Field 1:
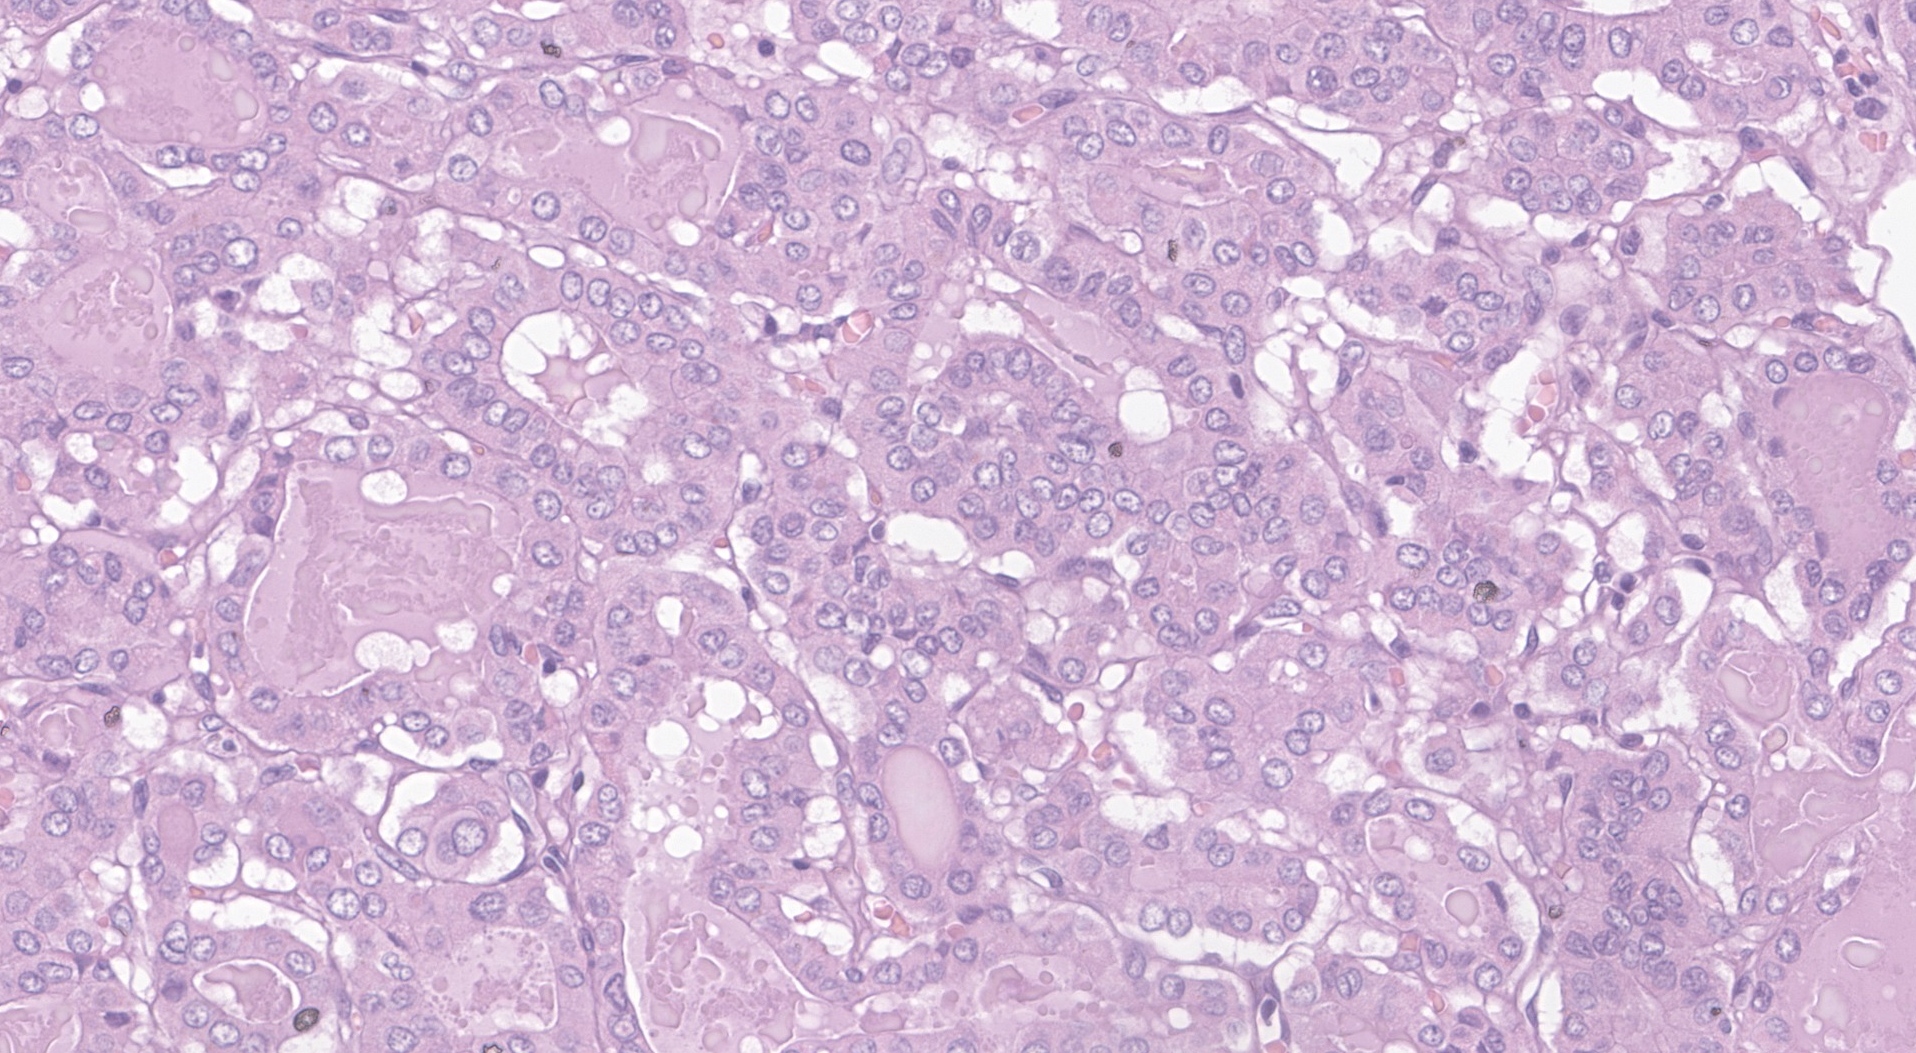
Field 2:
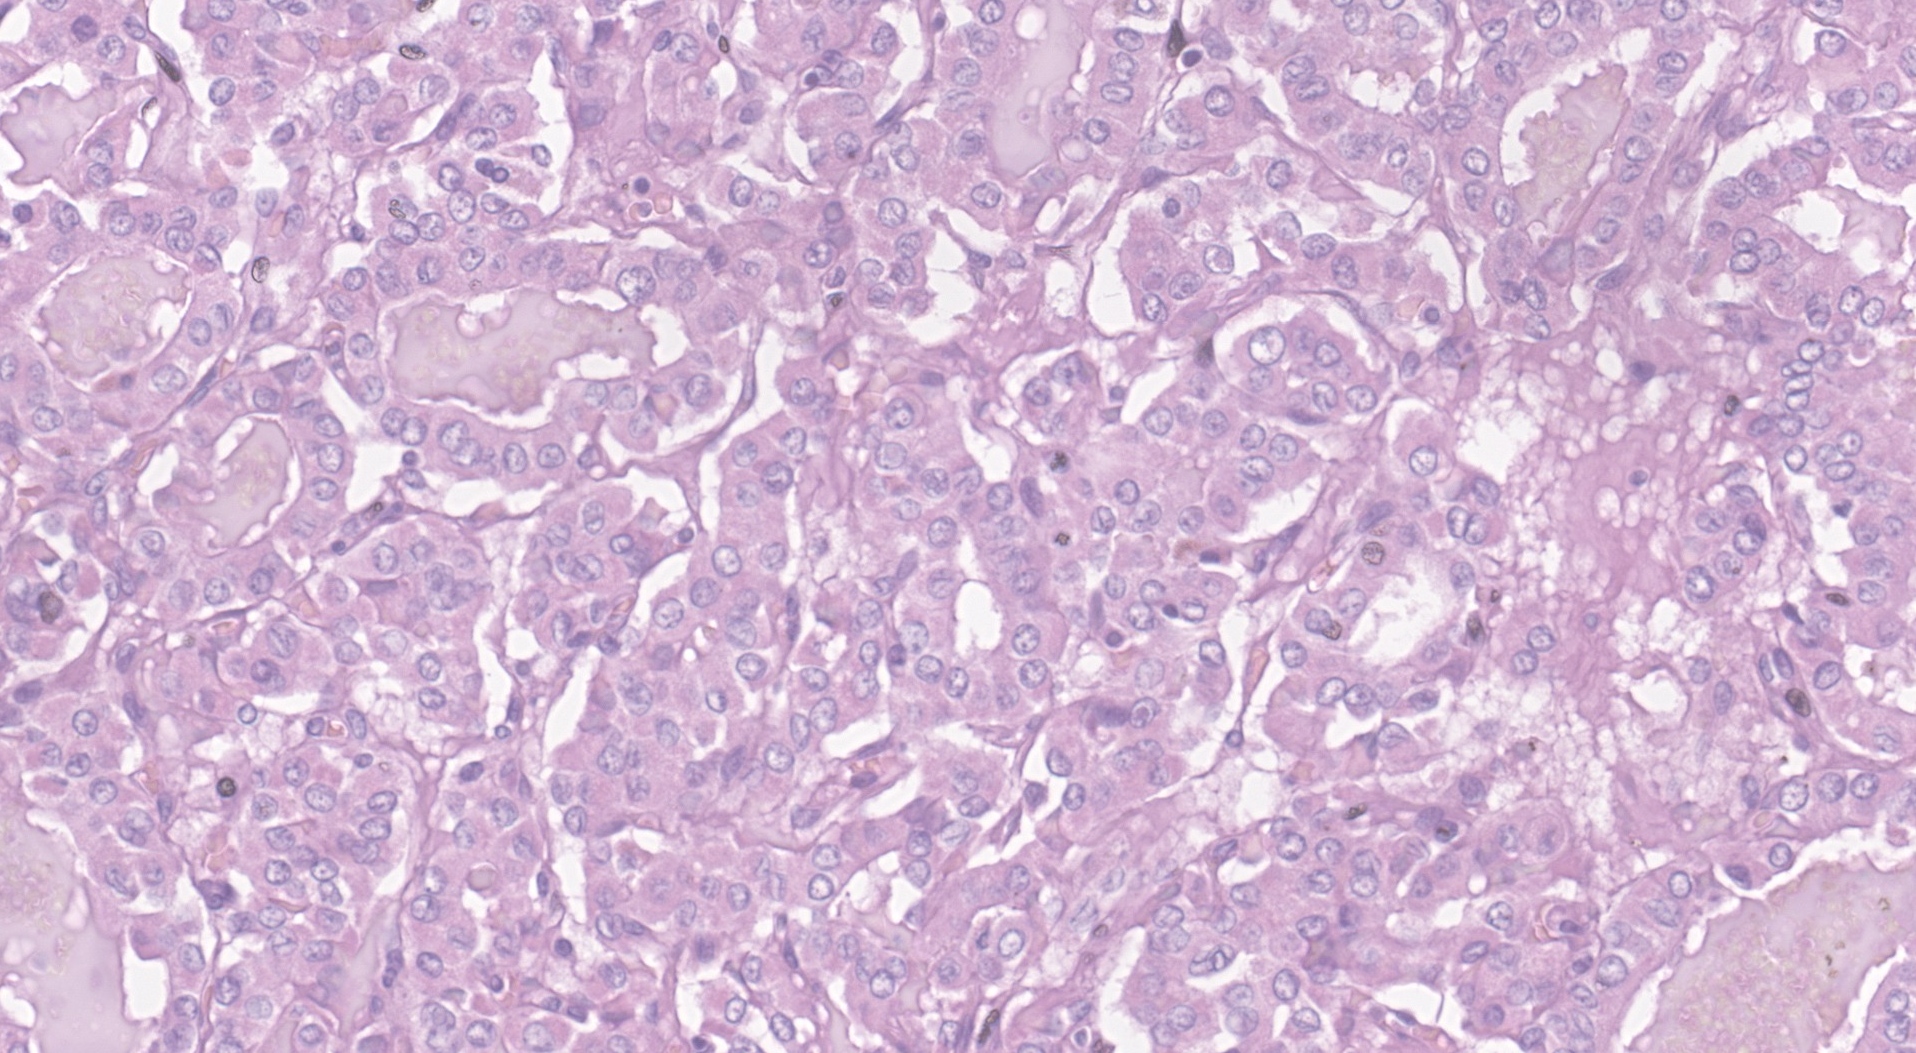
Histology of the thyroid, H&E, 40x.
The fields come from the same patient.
Impression: features of papillary thyroid carcinoma.